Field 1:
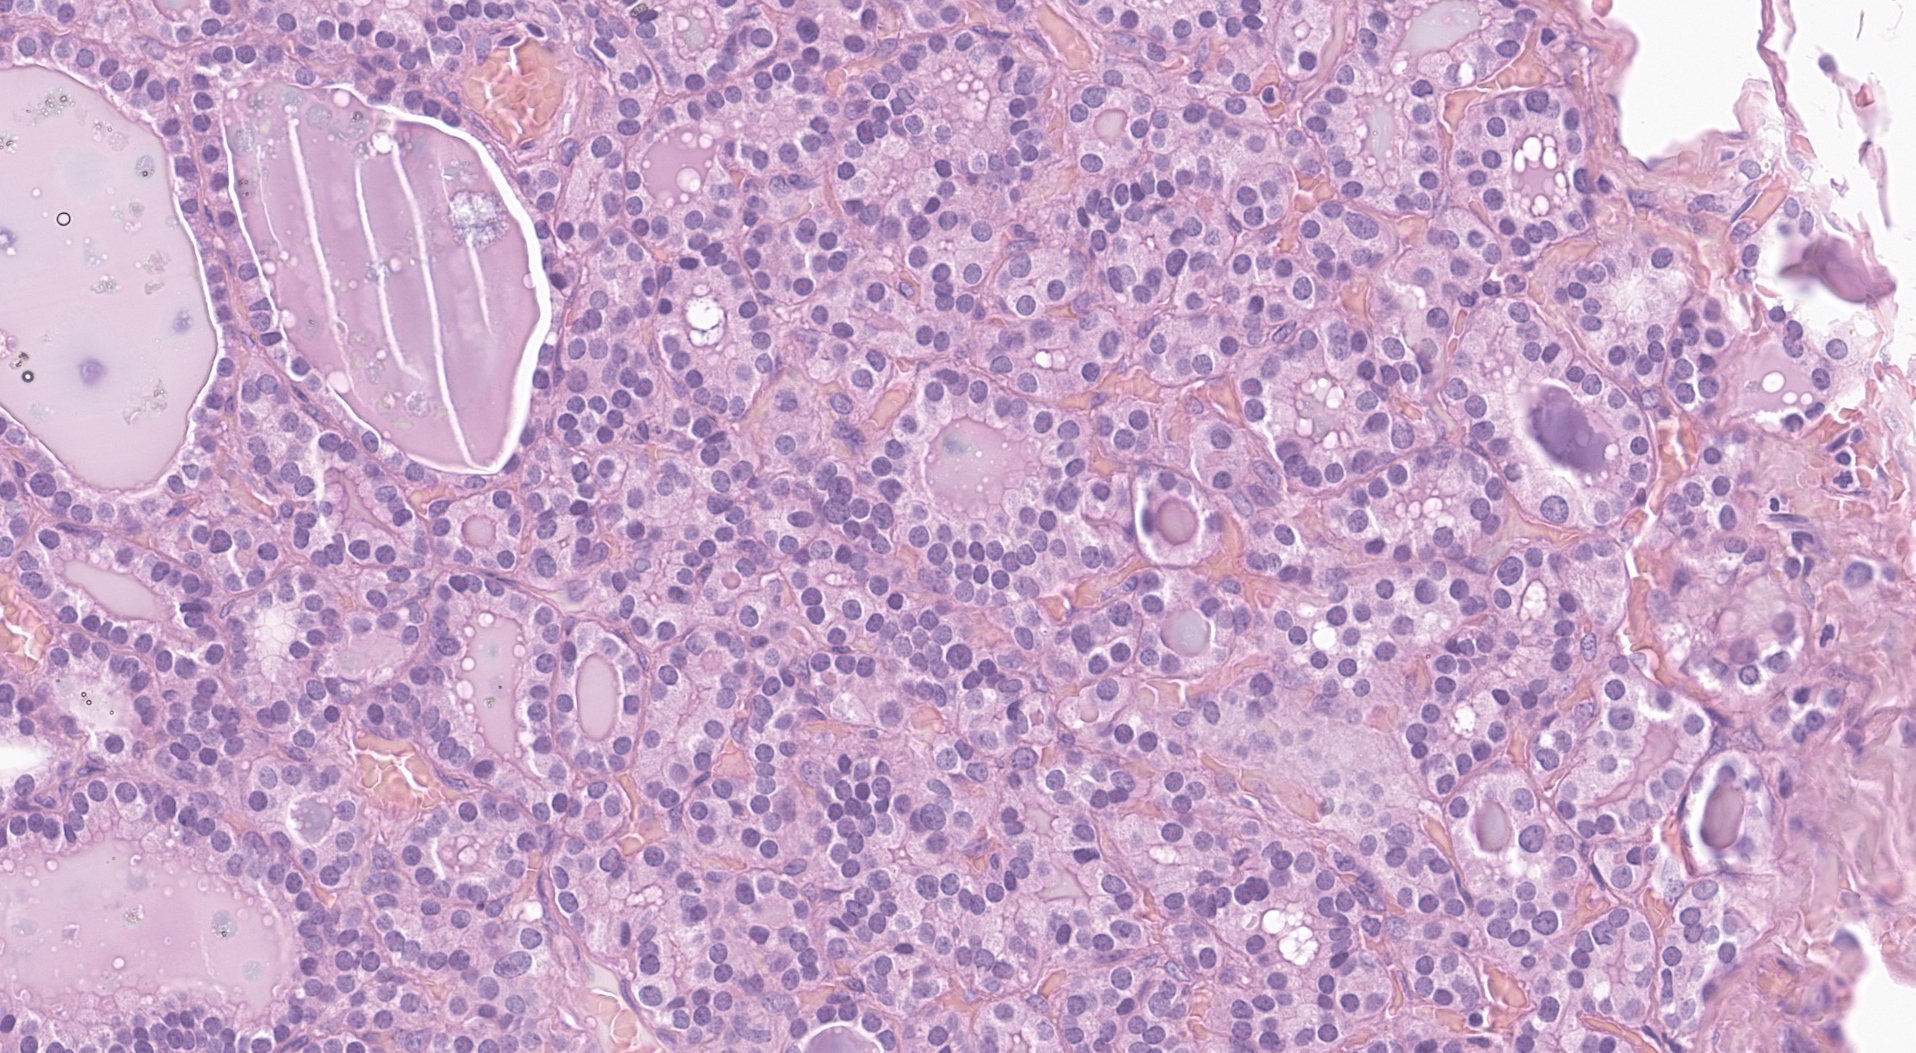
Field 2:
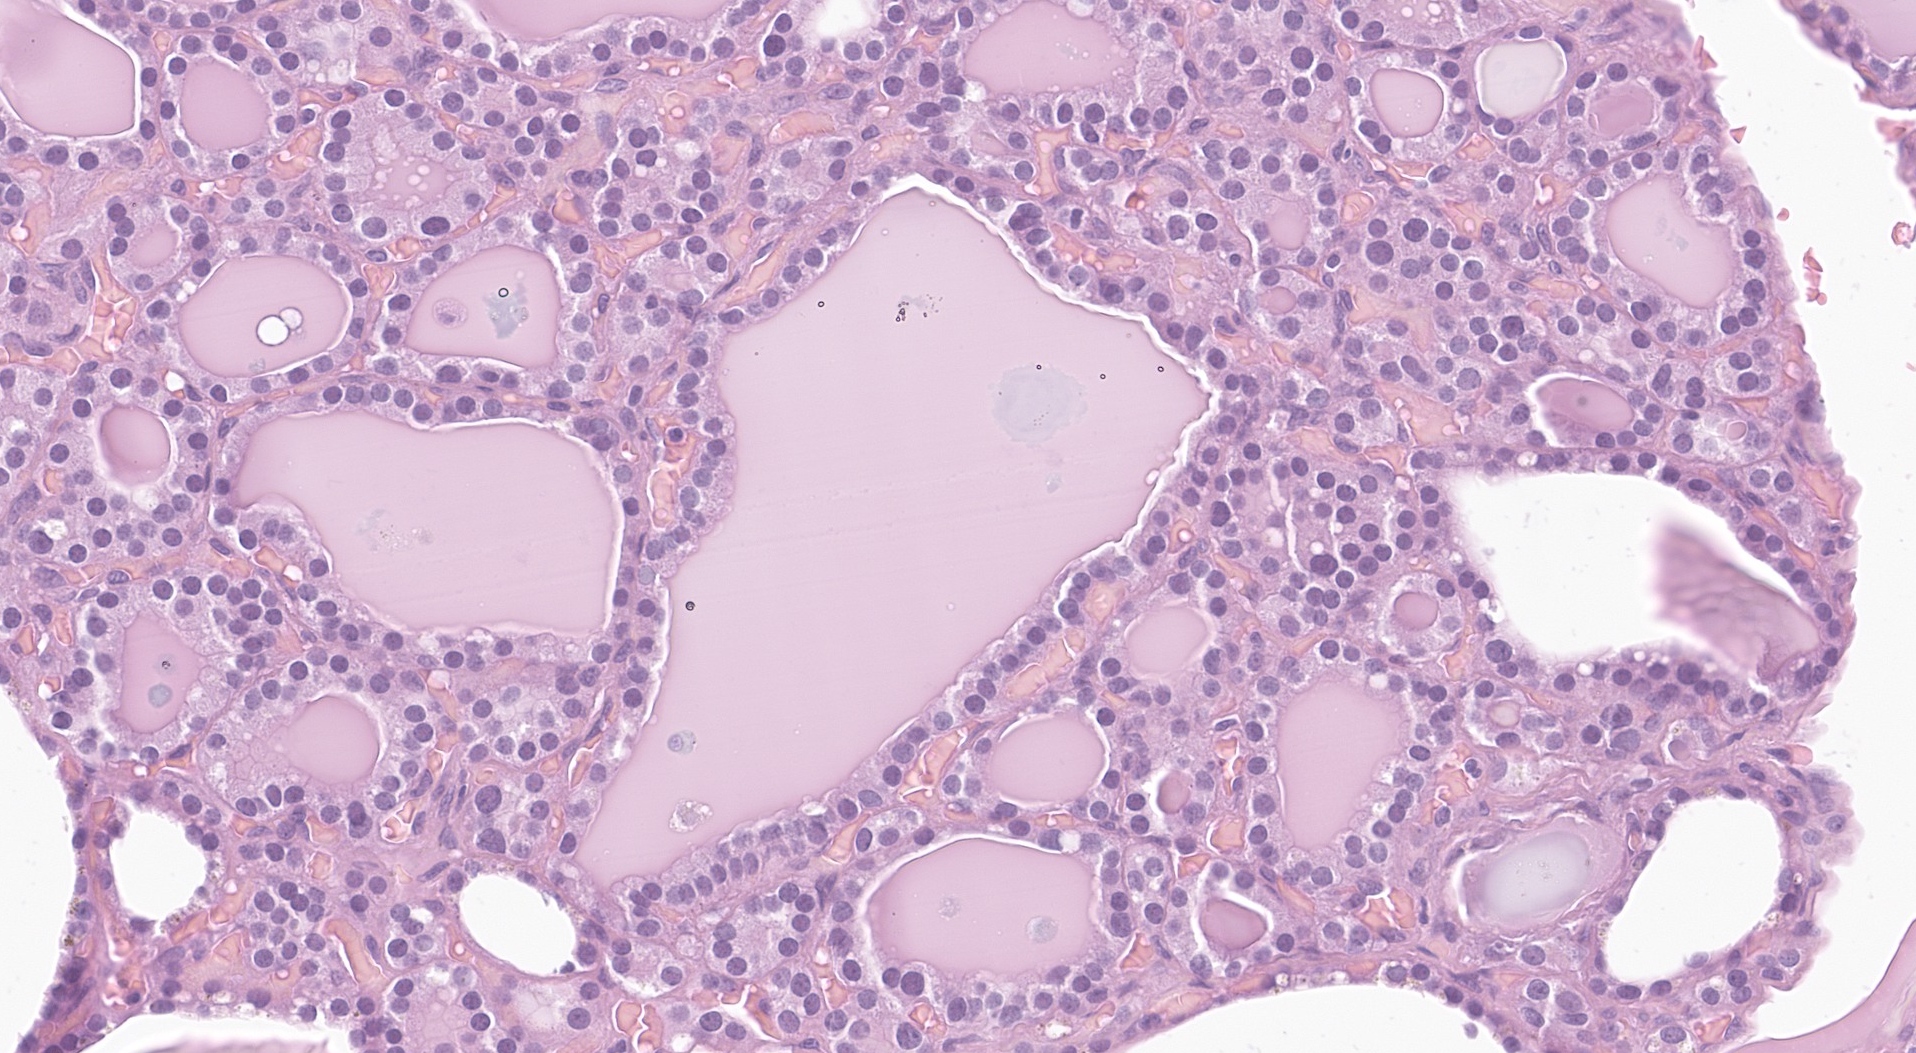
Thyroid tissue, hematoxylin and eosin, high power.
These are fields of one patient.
This thyroid tissue does not look like papillary carcinoma.